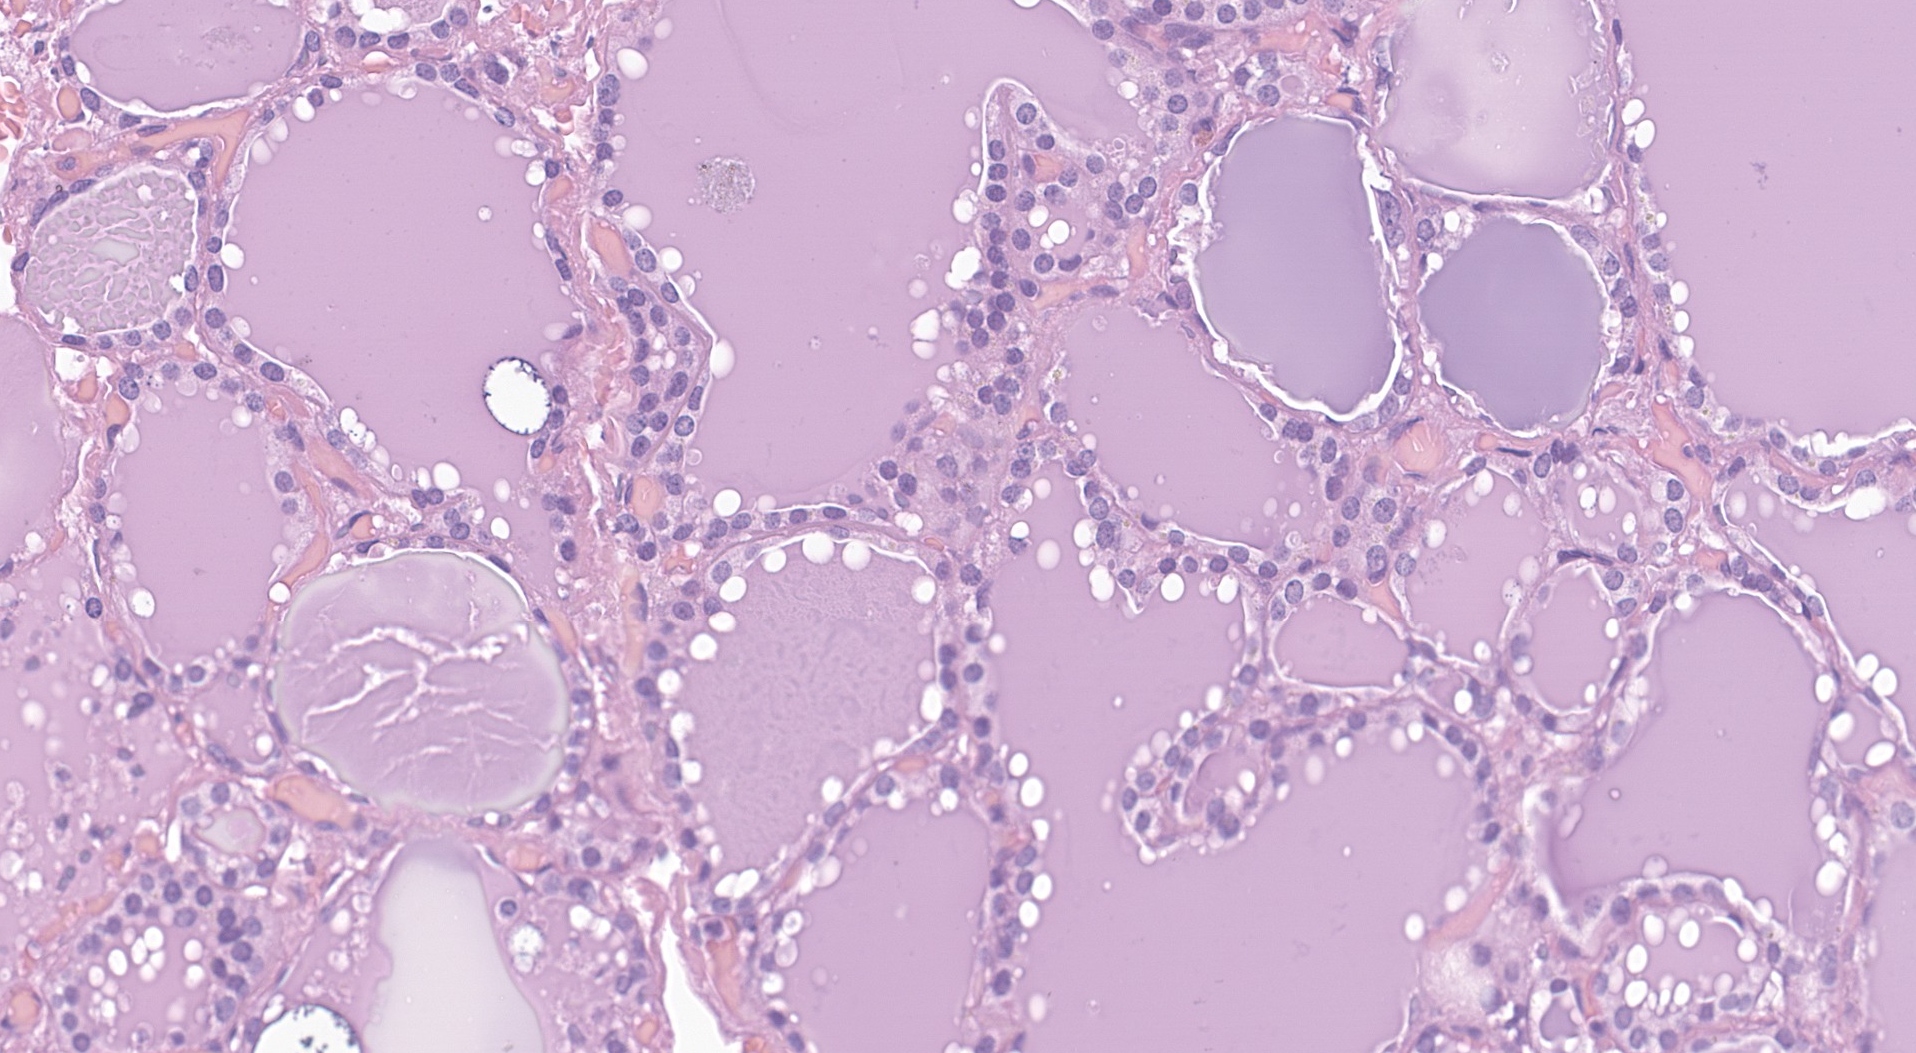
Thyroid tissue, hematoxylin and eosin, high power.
Microscopy: no features of papillary thyroid carcinoma.